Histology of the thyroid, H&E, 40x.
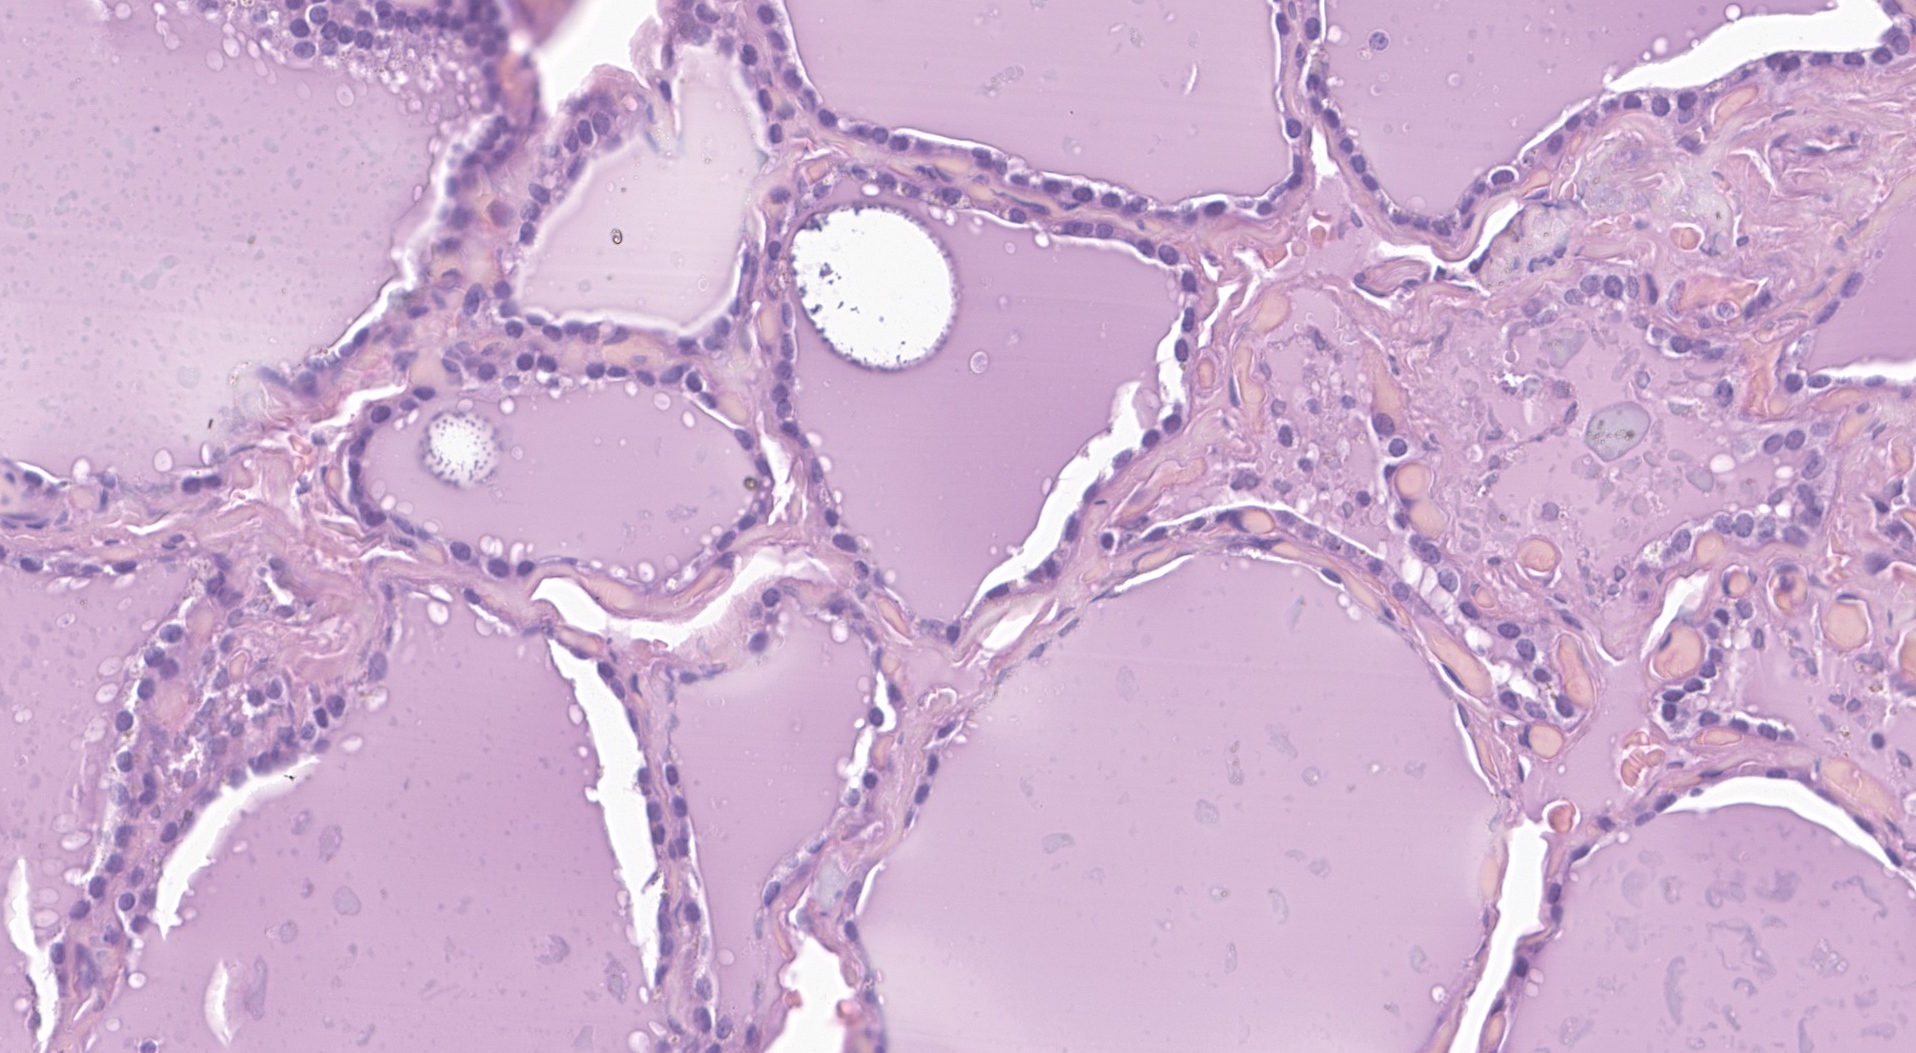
Impression: no features of papillary thyroid carcinoma.